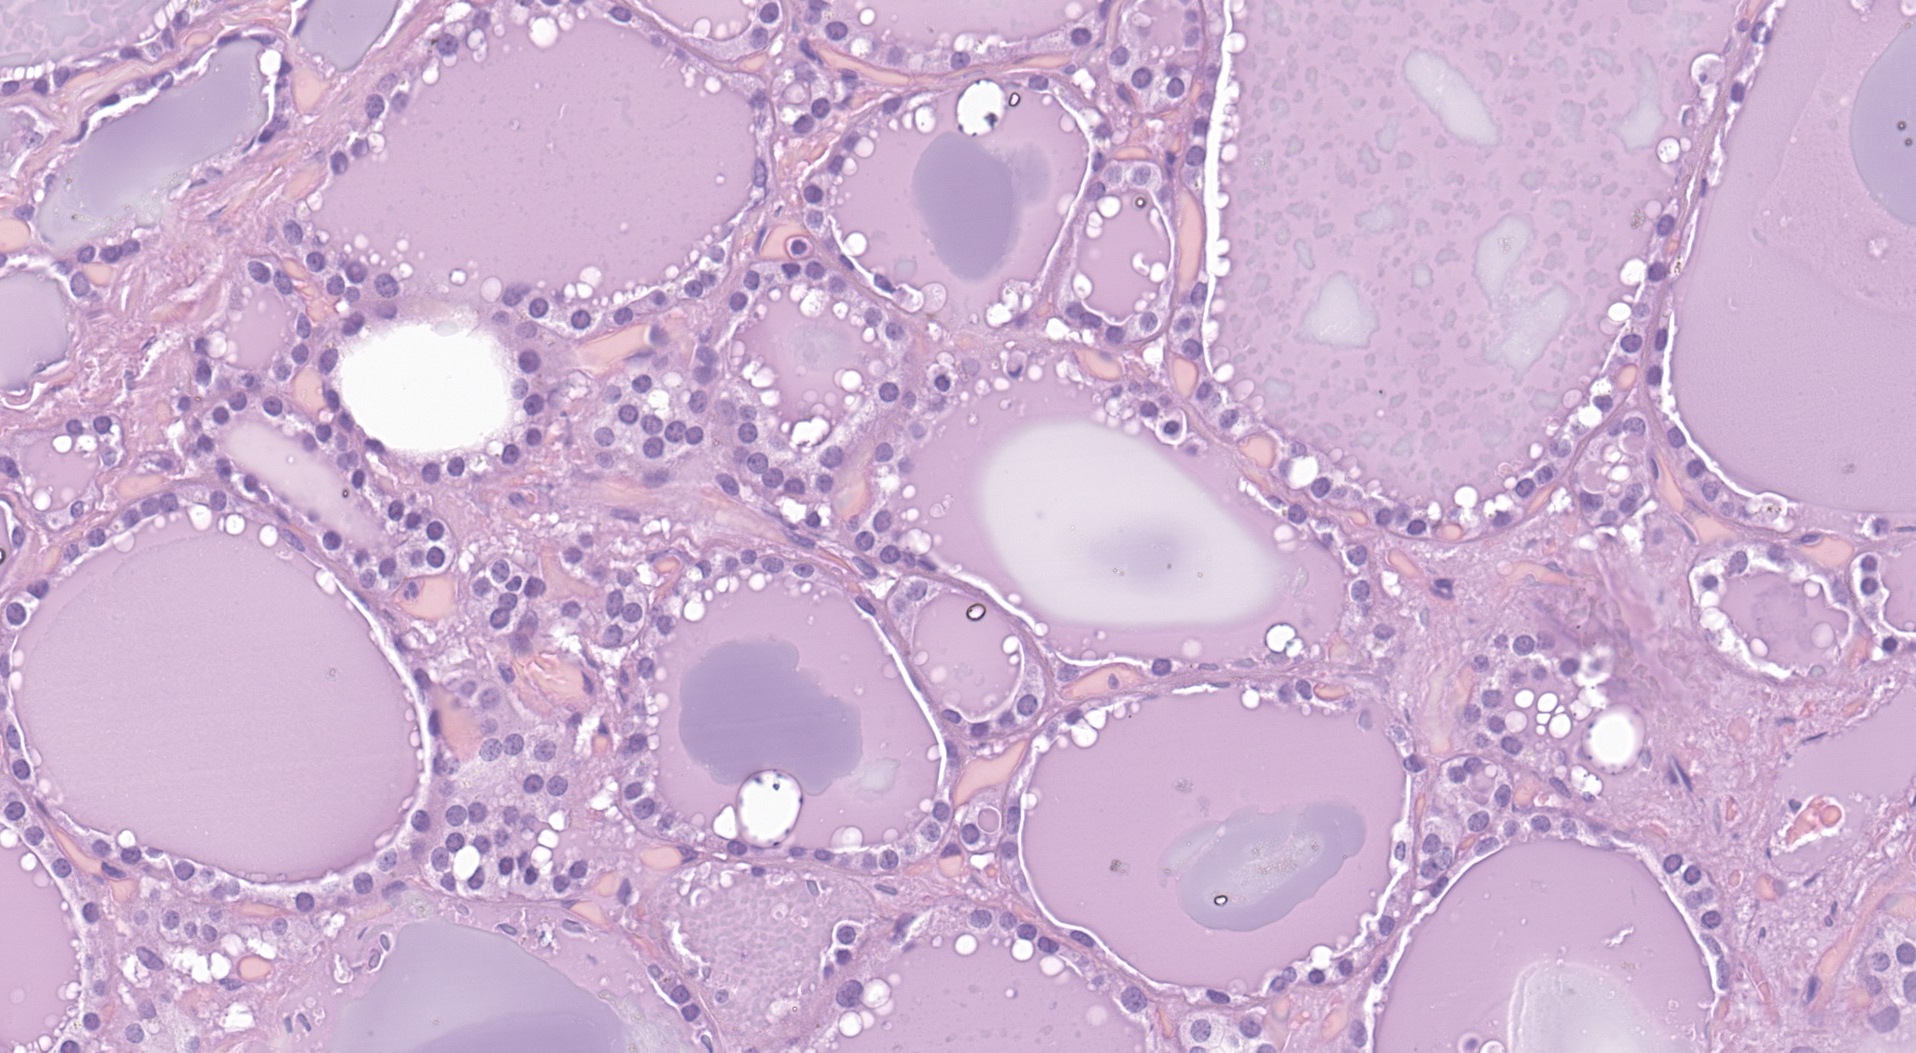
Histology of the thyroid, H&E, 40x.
Microscopy: no sign of papillary carcinoma.